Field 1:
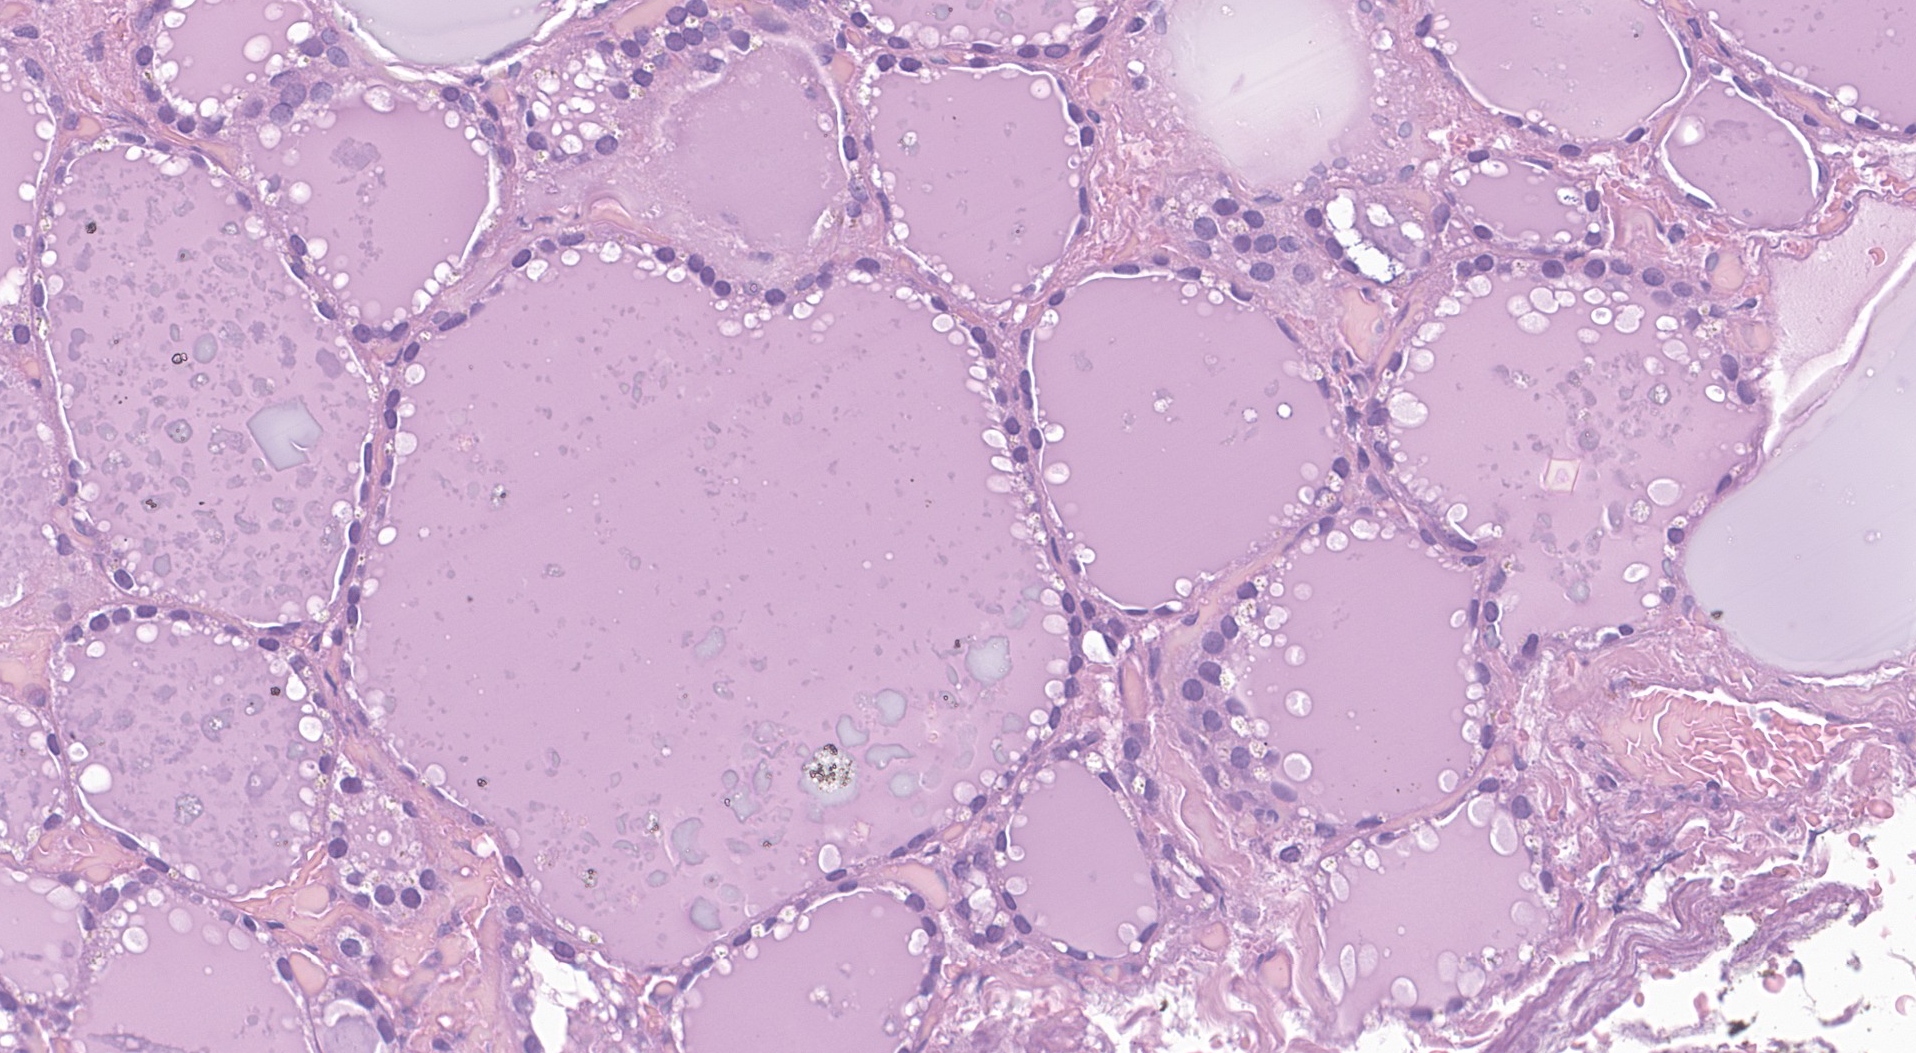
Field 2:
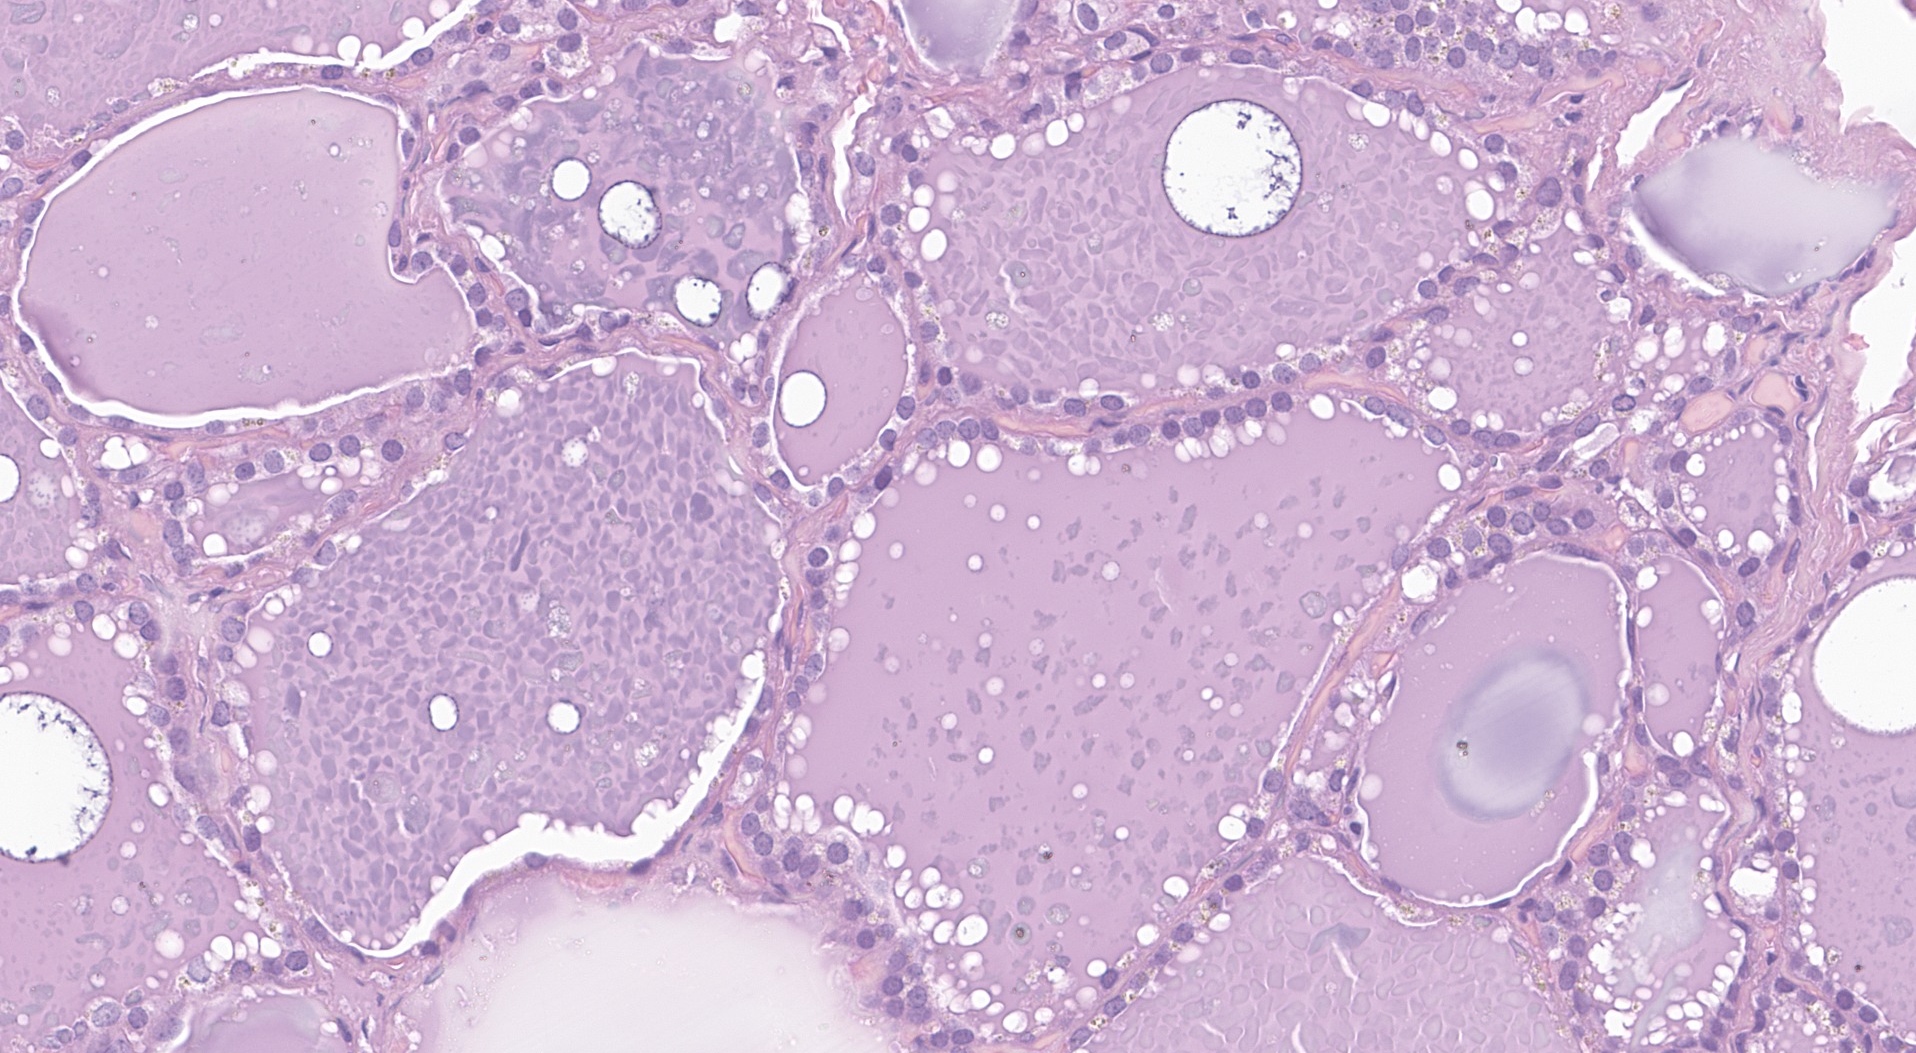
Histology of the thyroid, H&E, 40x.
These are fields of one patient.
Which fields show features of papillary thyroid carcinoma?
None of them.